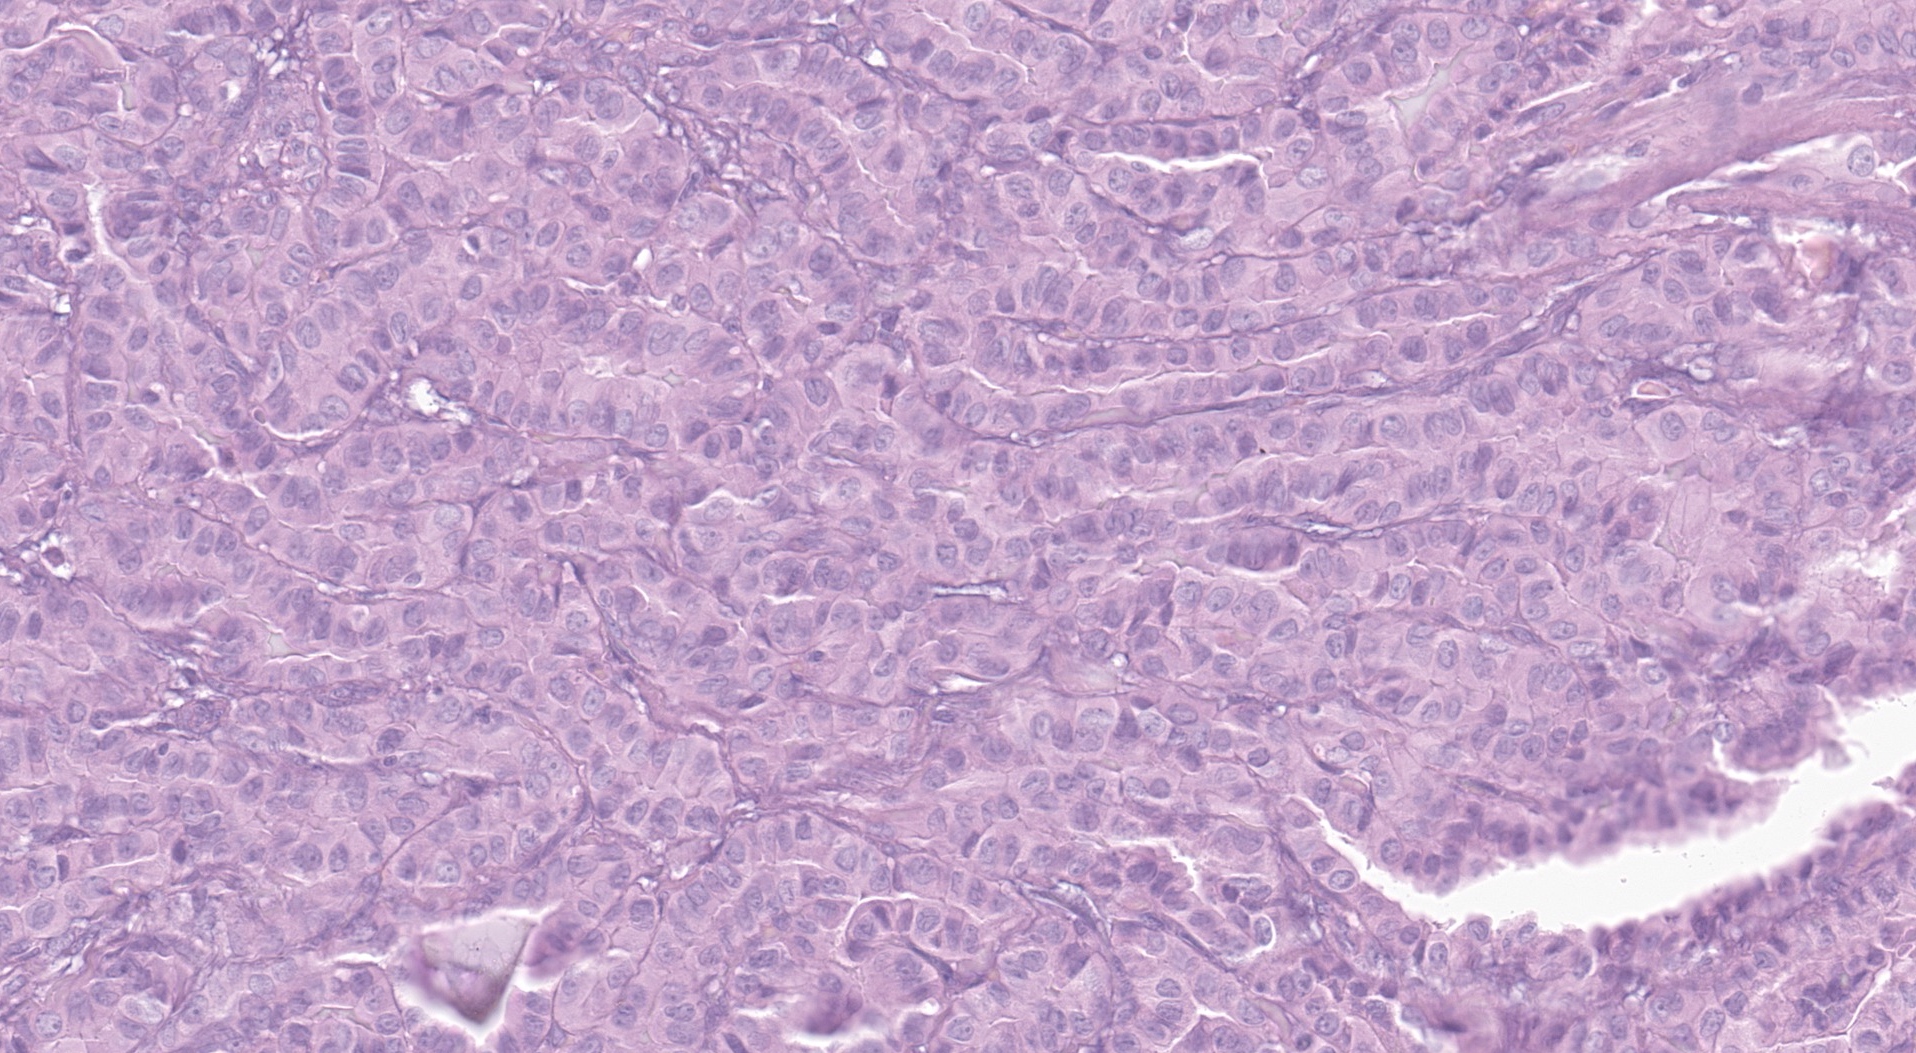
Thyroid, H&E.
The tissue shows features of papillary thyroid carcinoma.